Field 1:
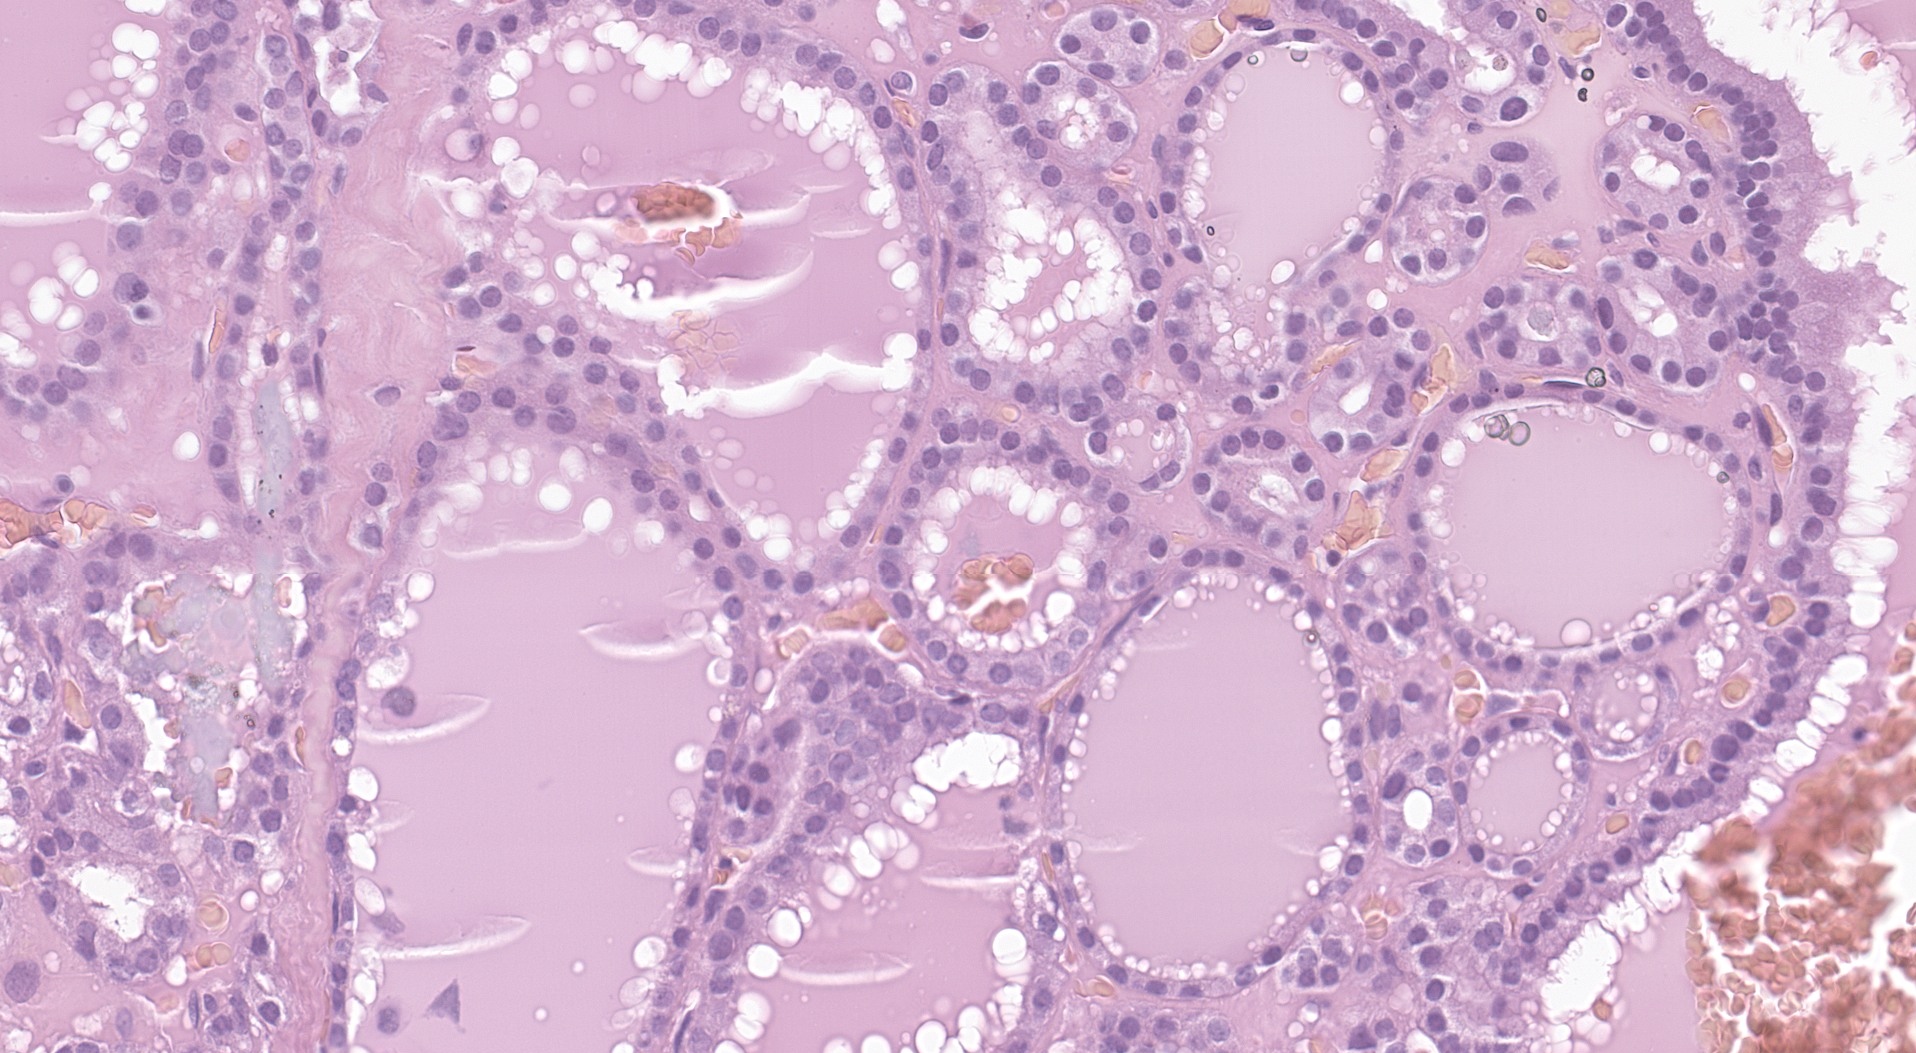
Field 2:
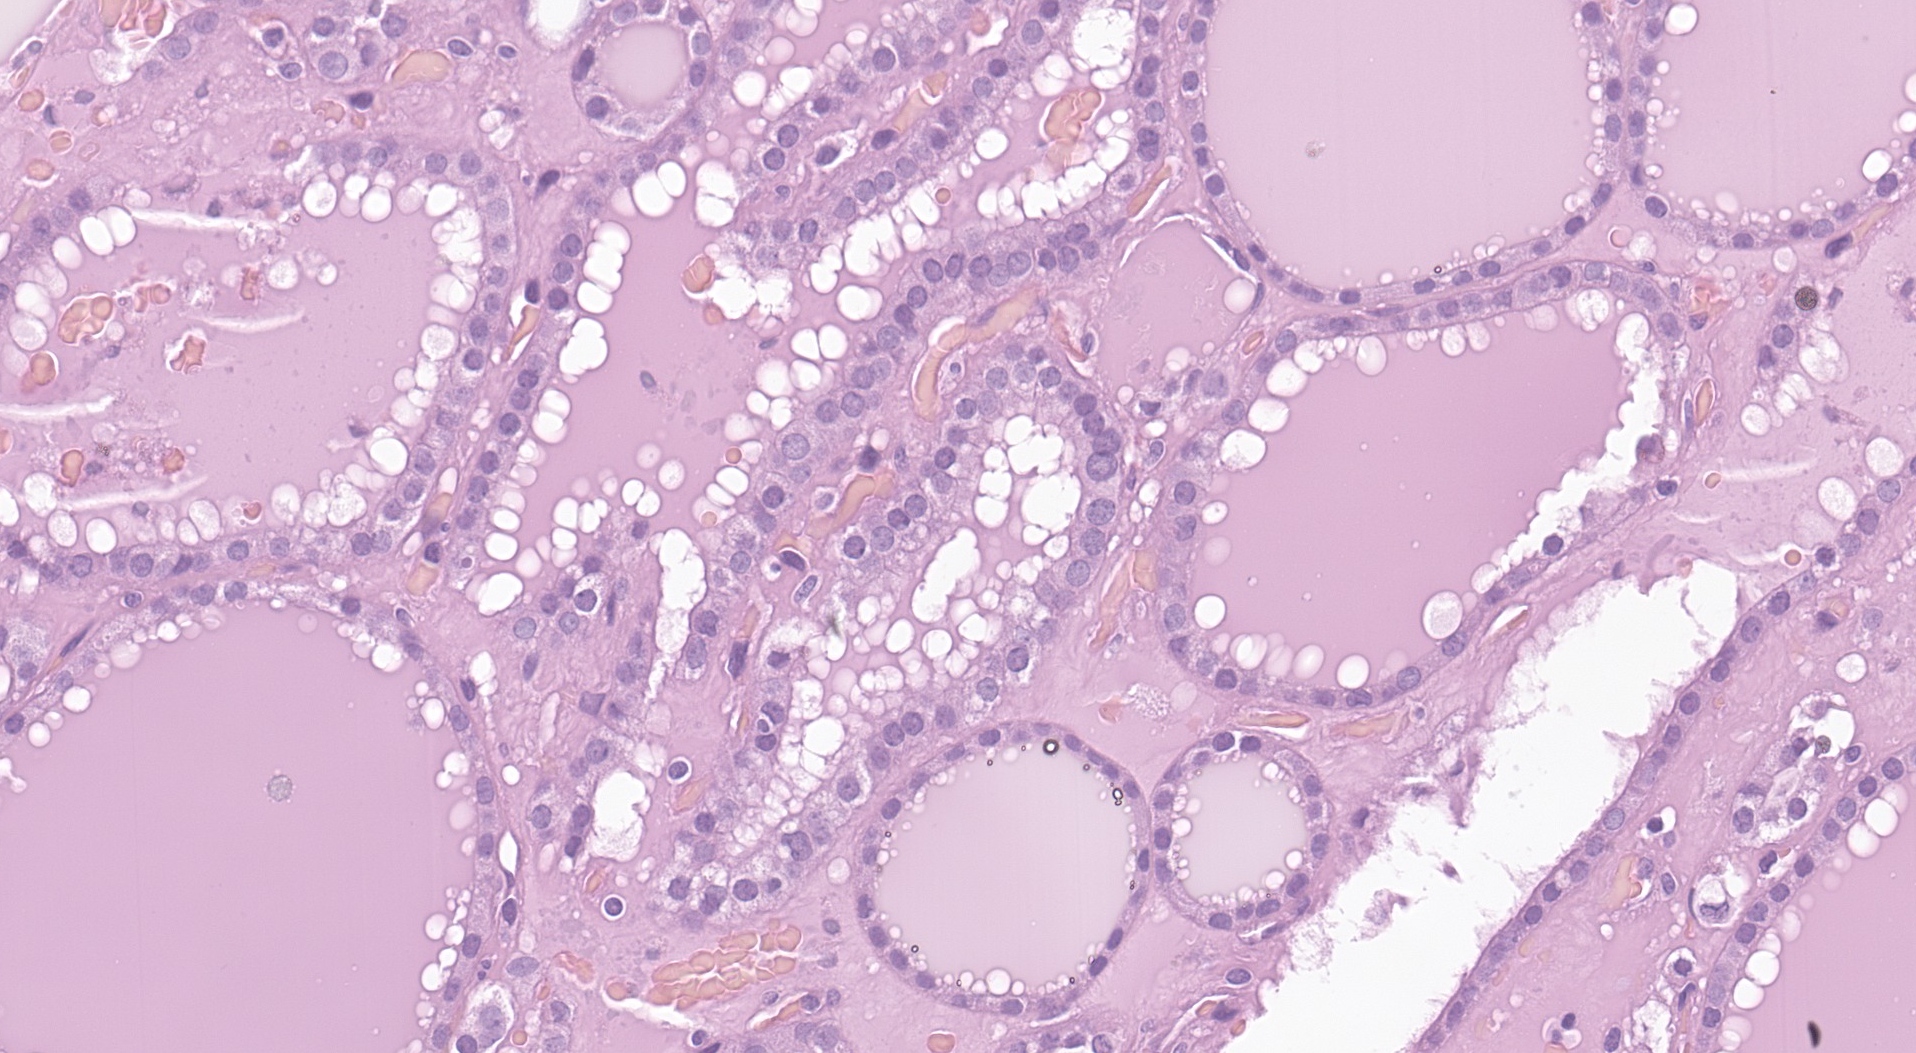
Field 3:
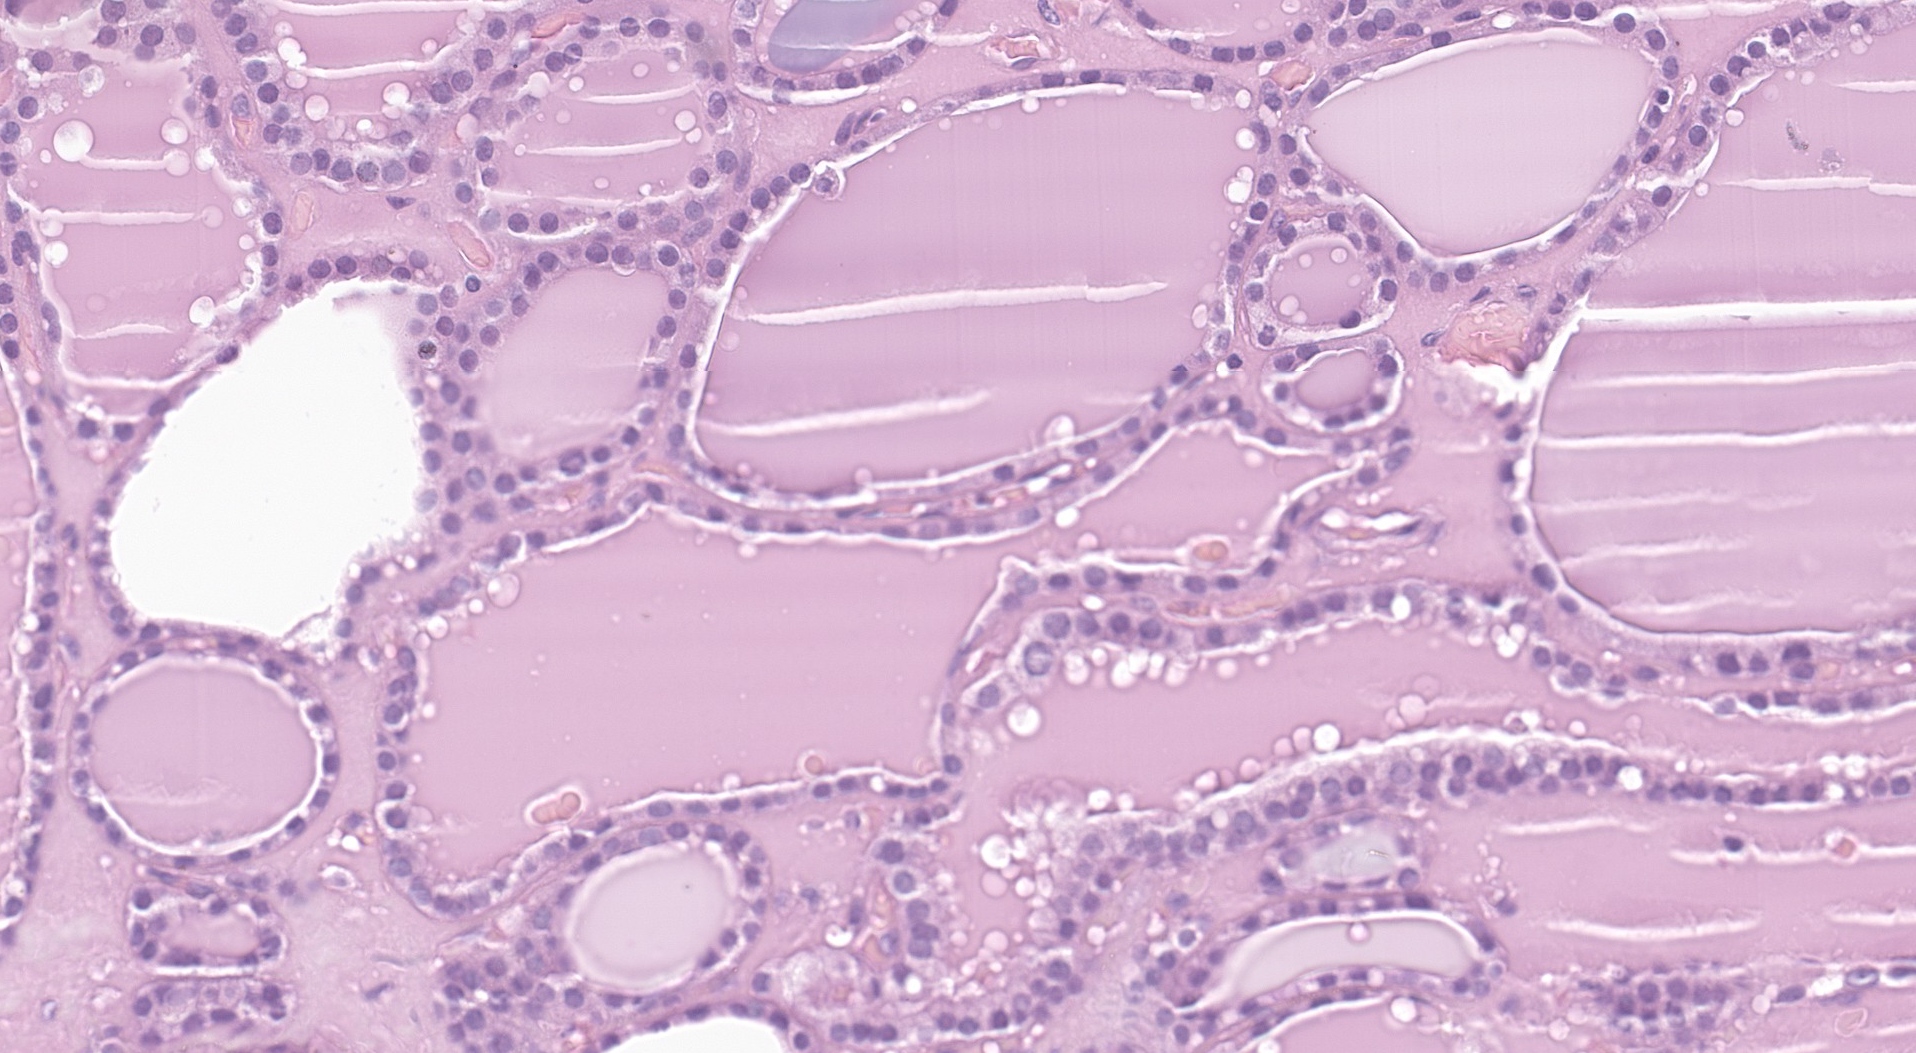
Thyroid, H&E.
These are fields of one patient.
Microscopy: no features of papillary thyroid carcinoma.